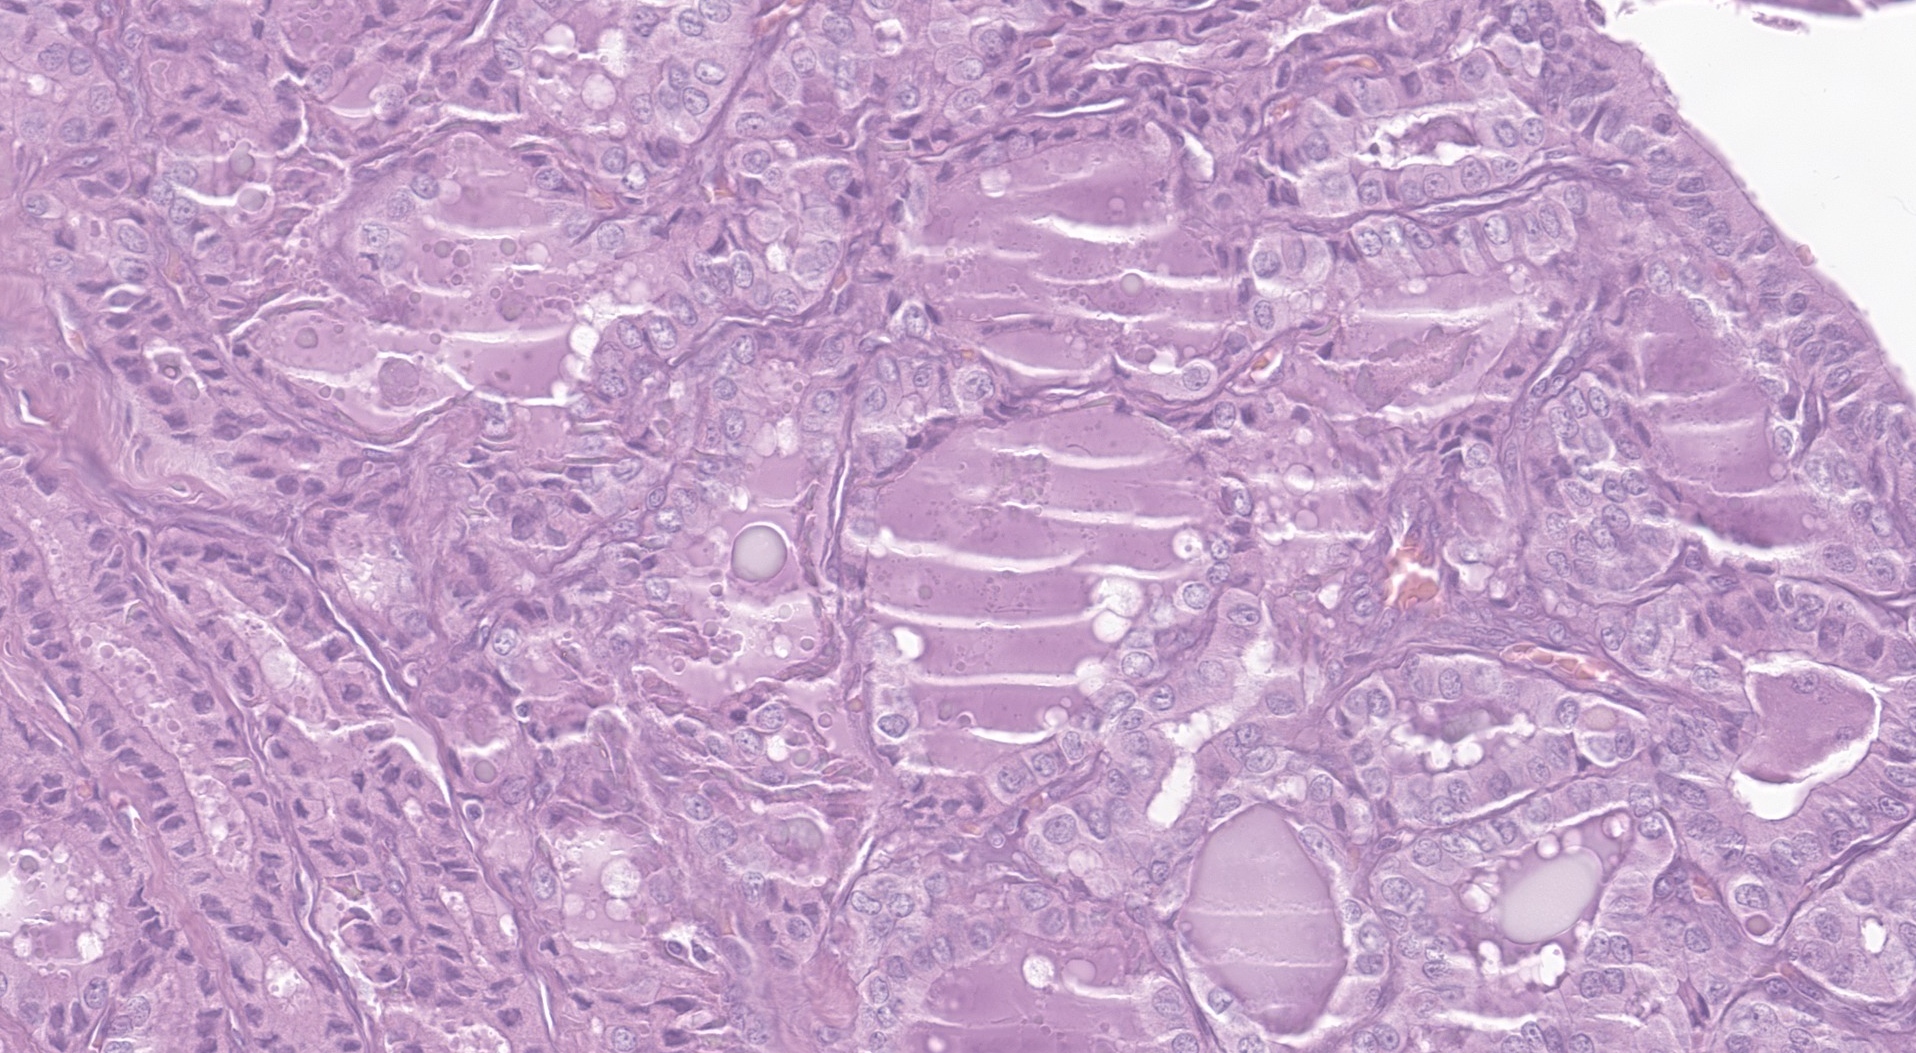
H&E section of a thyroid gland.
Impression: consistent with papillary carcinoma.